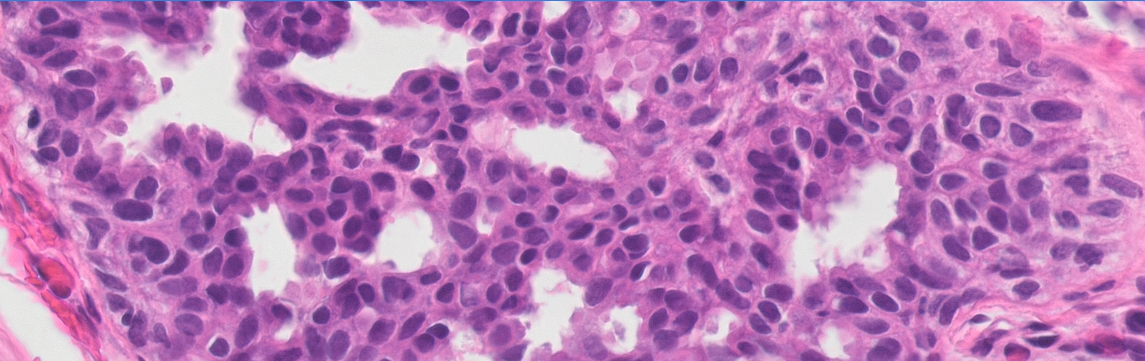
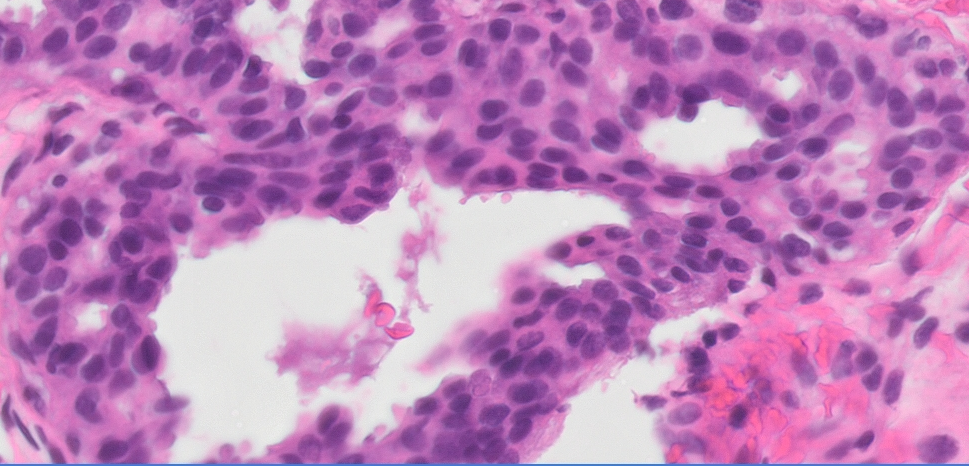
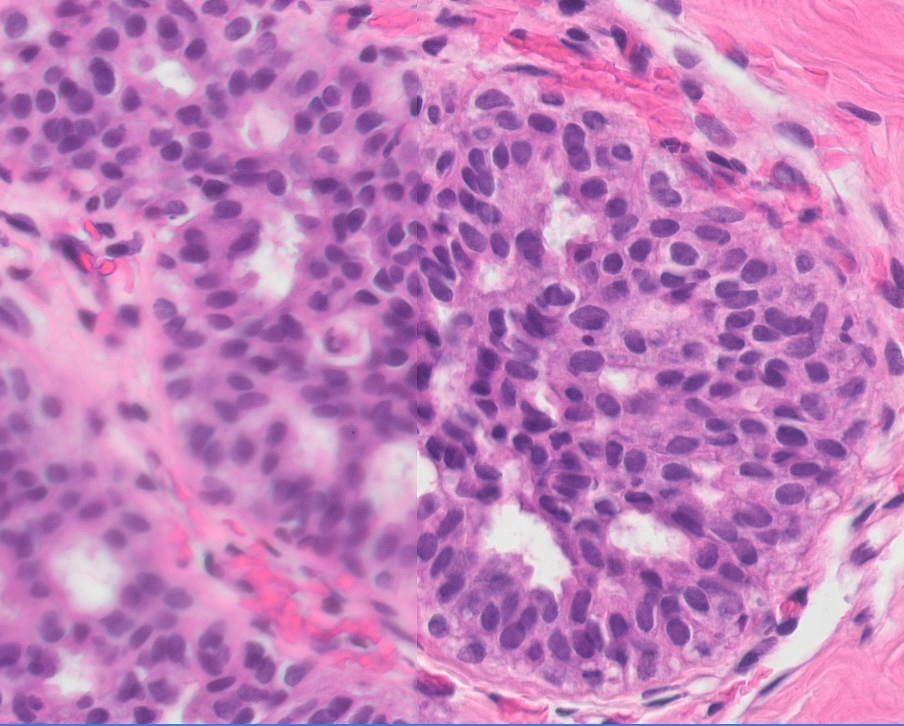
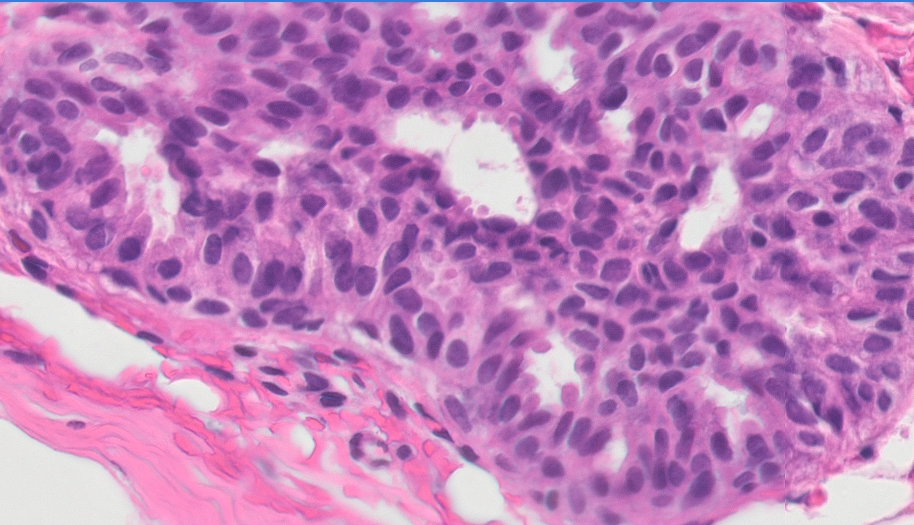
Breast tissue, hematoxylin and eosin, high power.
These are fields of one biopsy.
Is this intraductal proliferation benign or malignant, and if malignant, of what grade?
Benign: usual ductal hyperplasia.